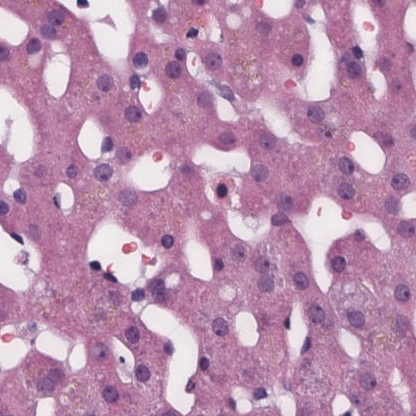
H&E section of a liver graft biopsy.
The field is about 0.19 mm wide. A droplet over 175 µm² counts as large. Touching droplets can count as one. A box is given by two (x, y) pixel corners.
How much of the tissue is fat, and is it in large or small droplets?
About 0.6%.
Only small droplets, 5 in all.